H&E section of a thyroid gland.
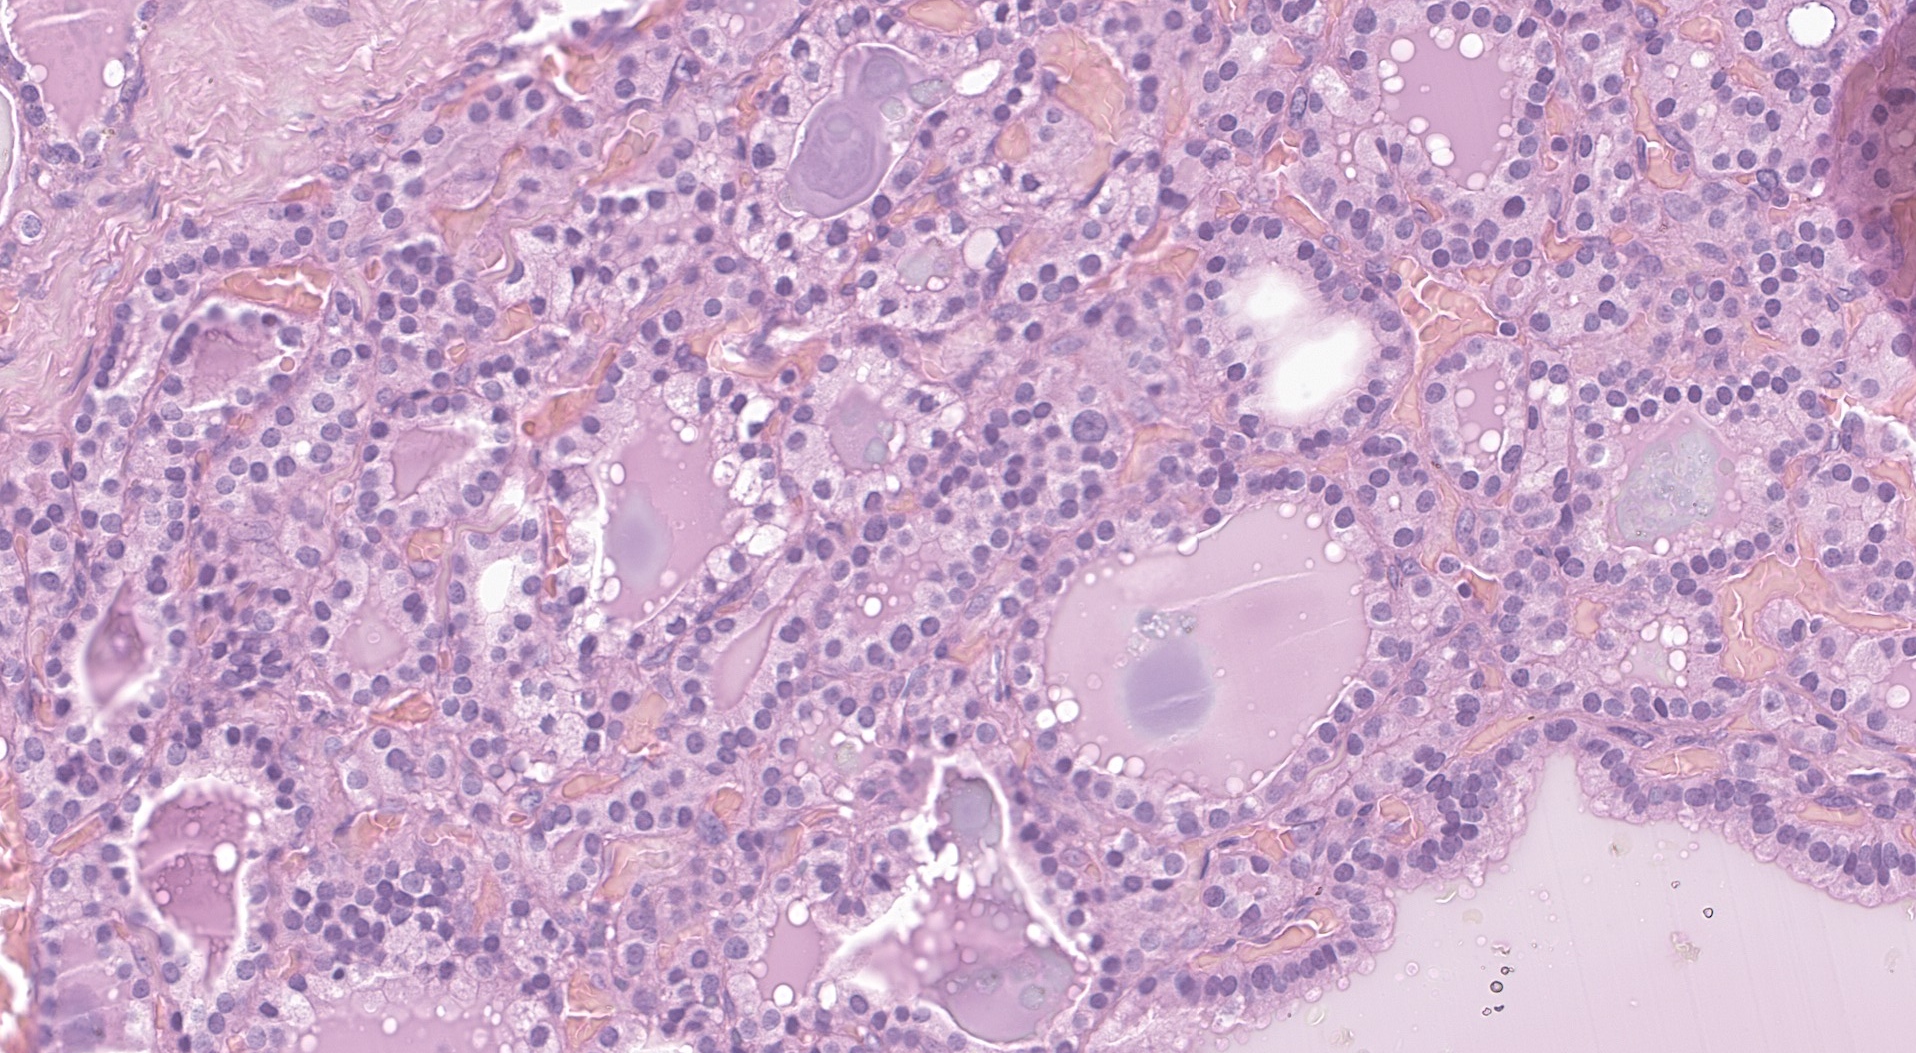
There are no features of papillary thyroid carcinoma.